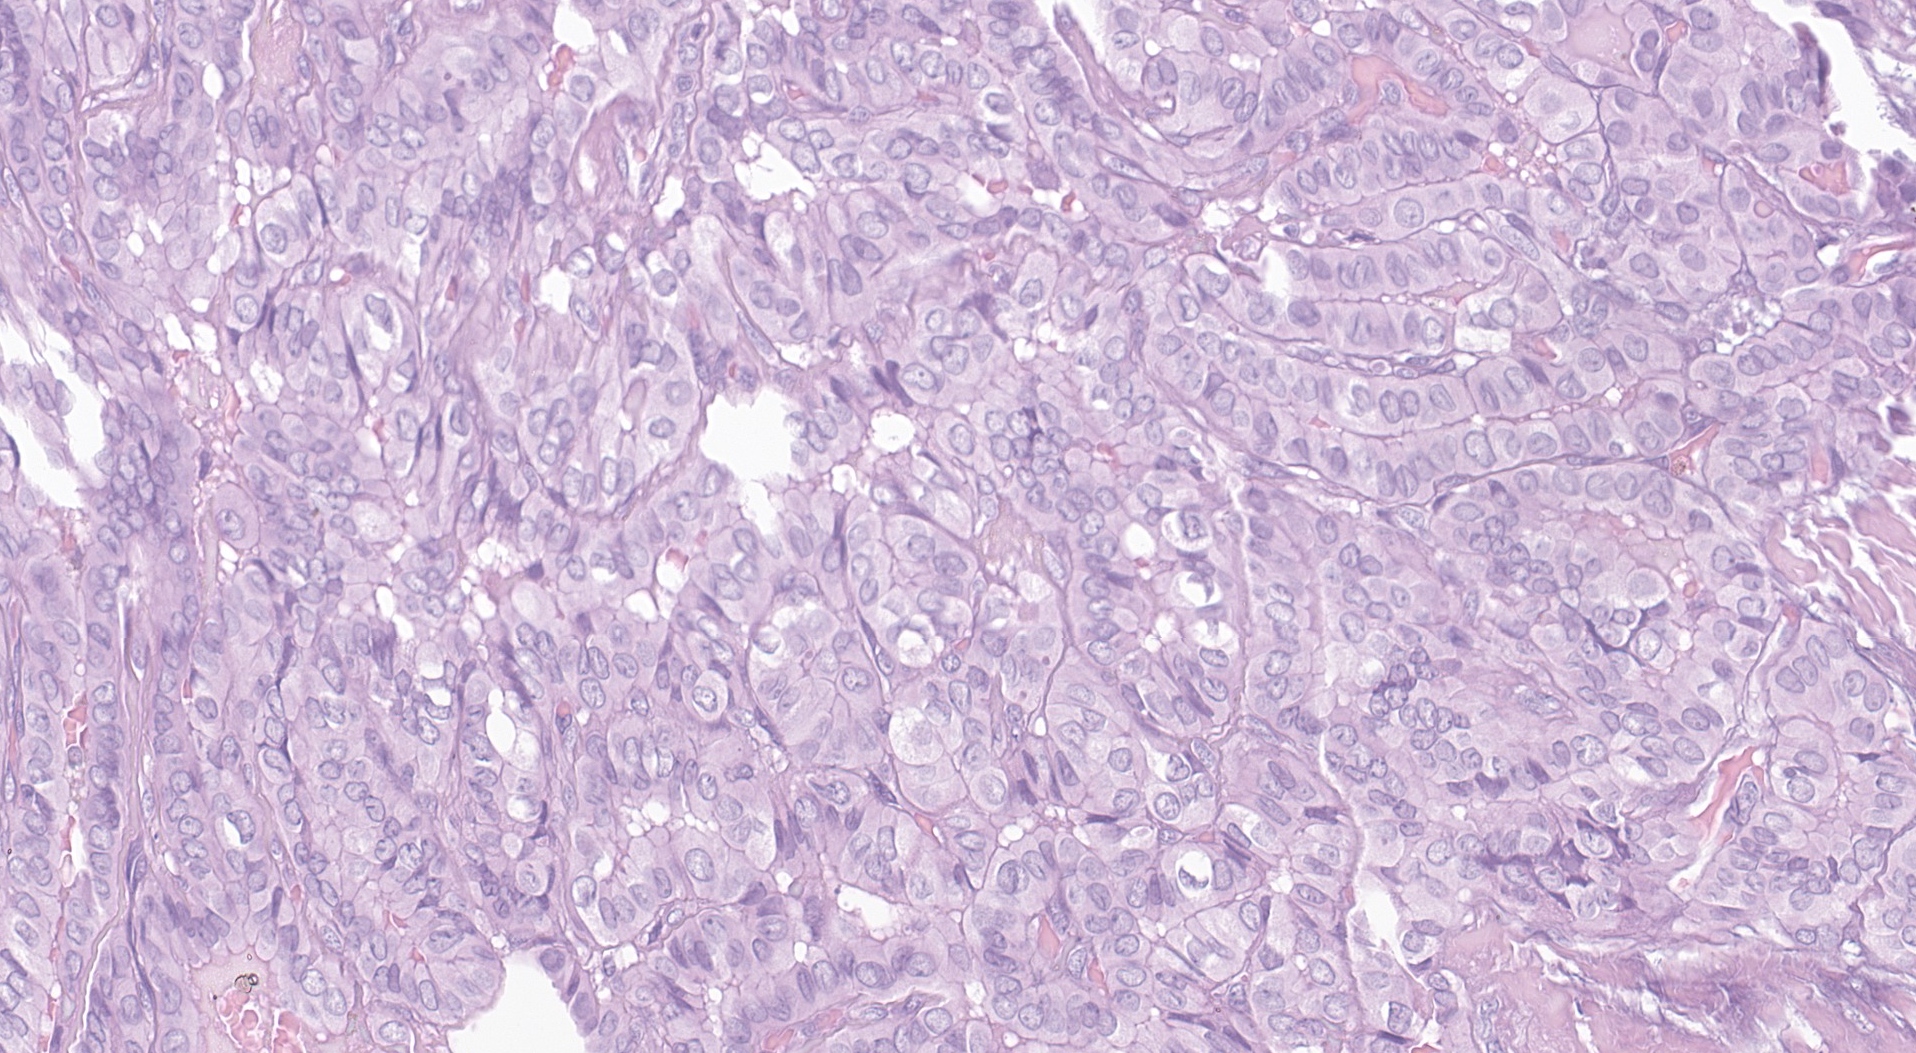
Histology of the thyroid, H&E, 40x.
Impression: features of papillary thyroid carcinoma (PTC).